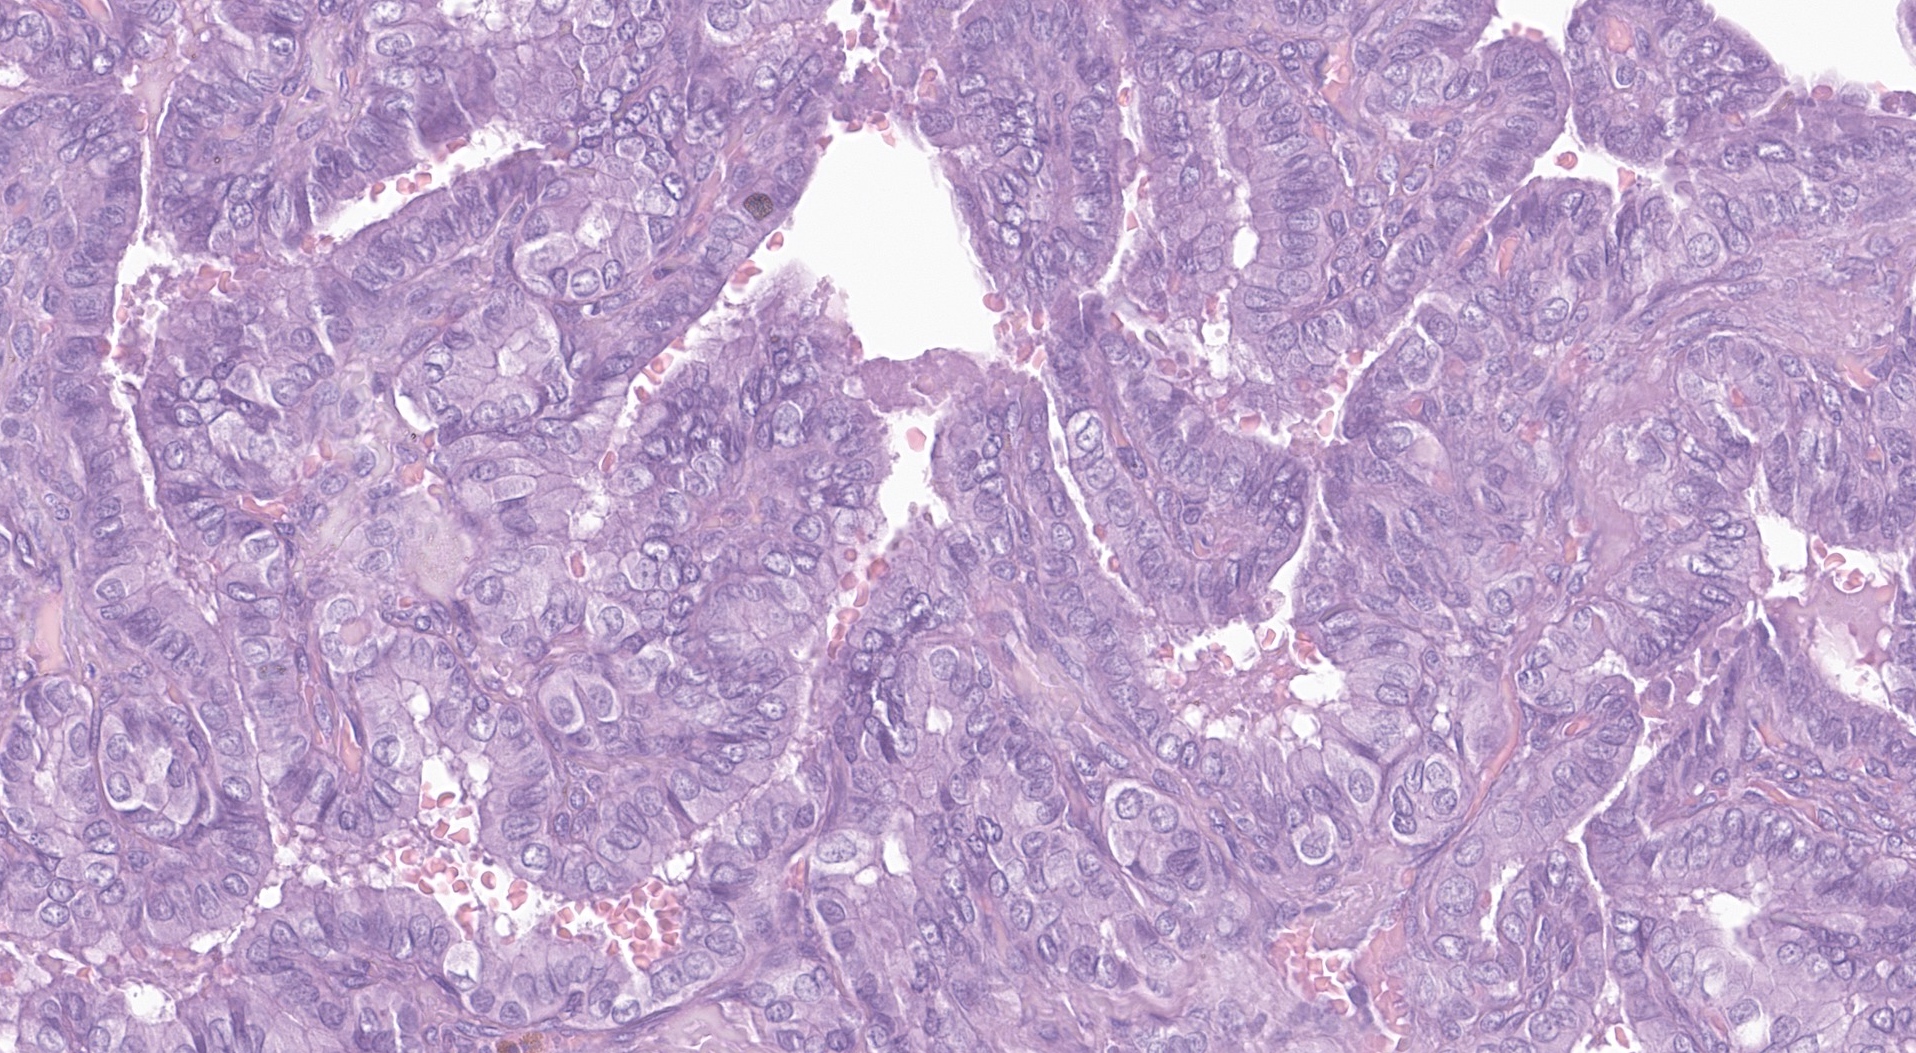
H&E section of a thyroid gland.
Microscopy: features of papillary thyroid carcinoma (PTC).